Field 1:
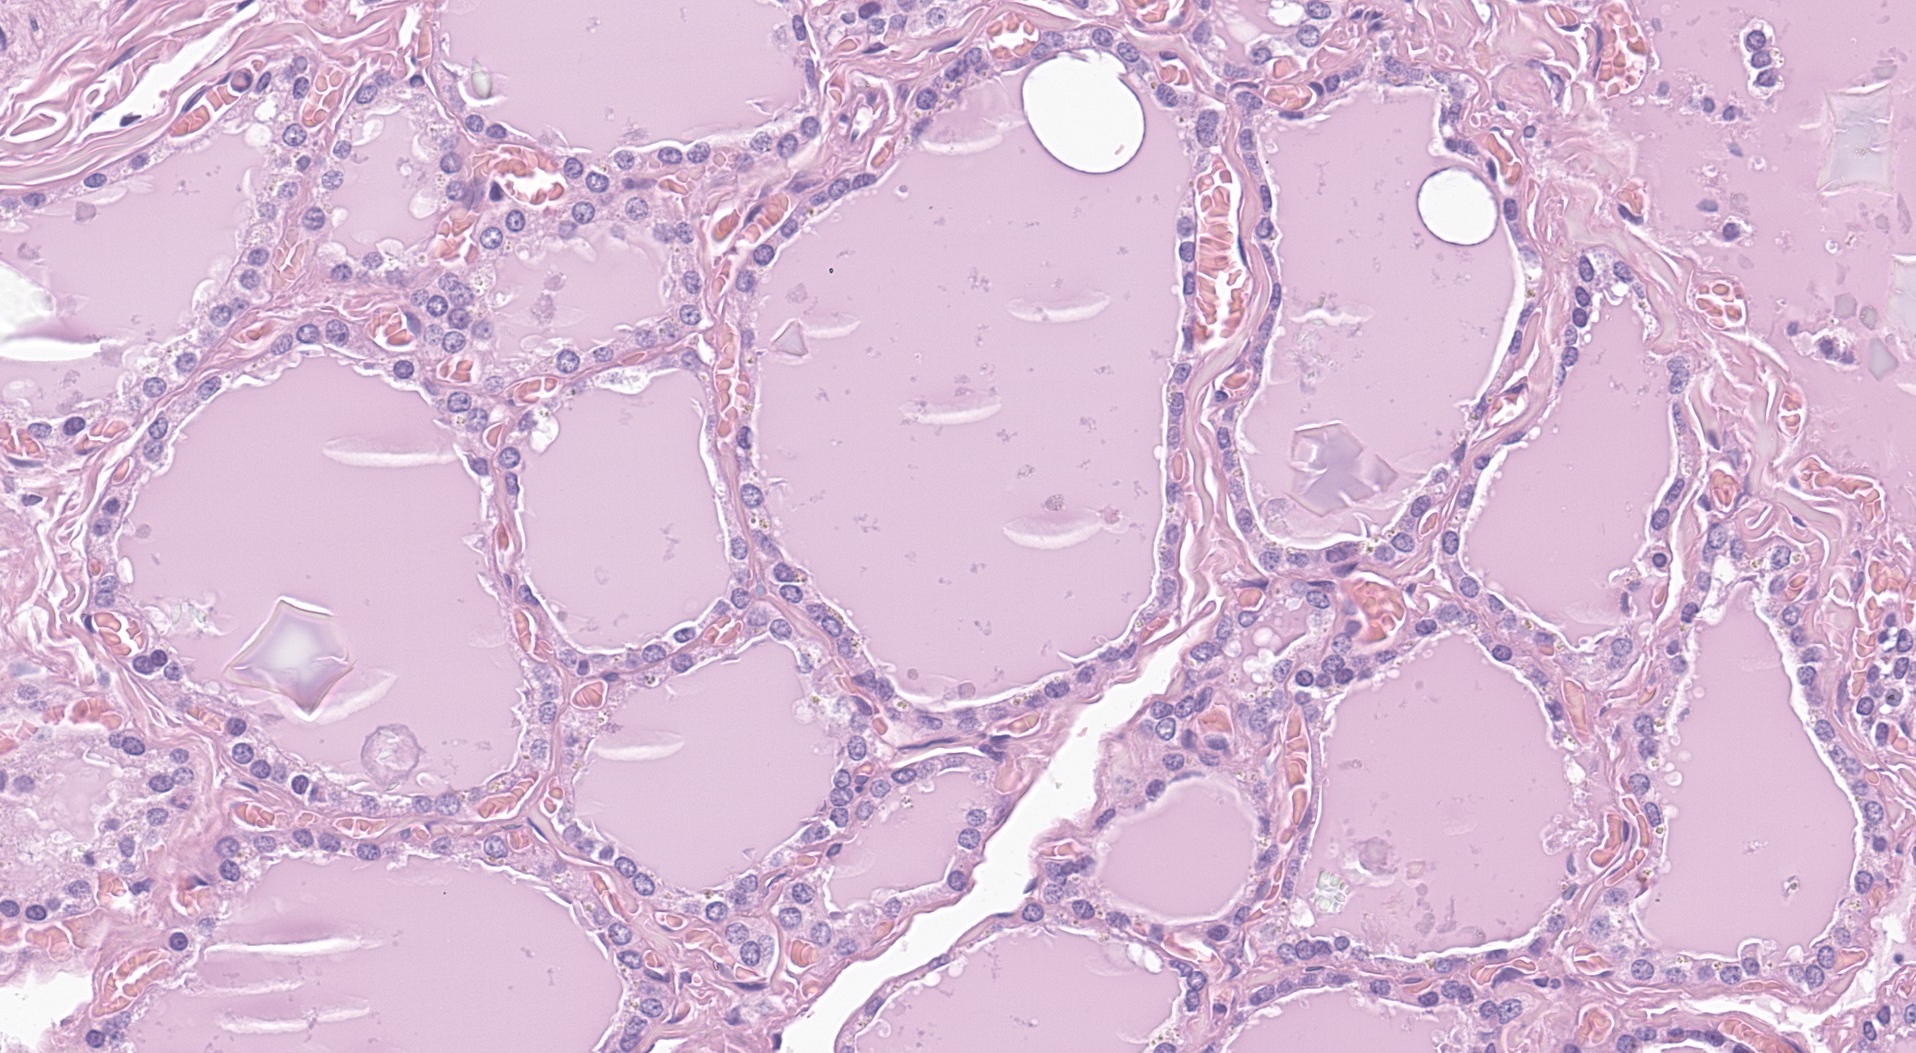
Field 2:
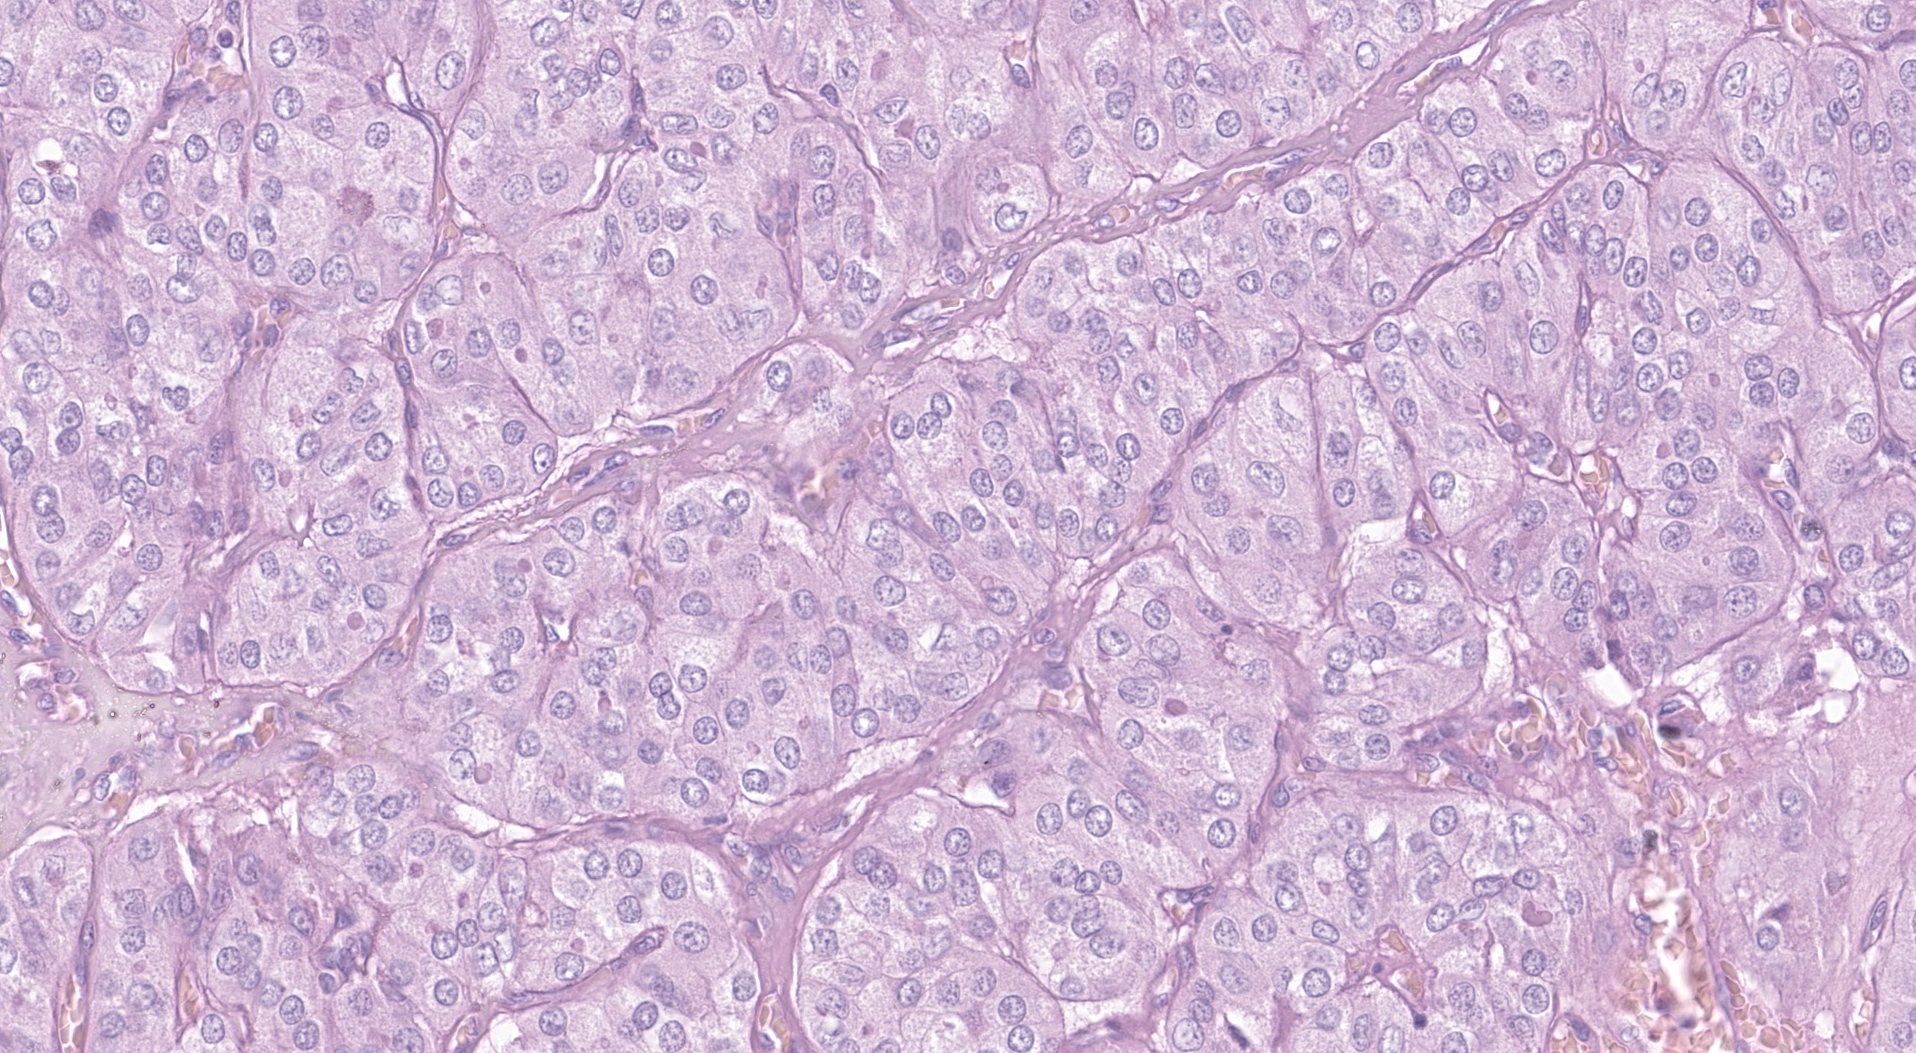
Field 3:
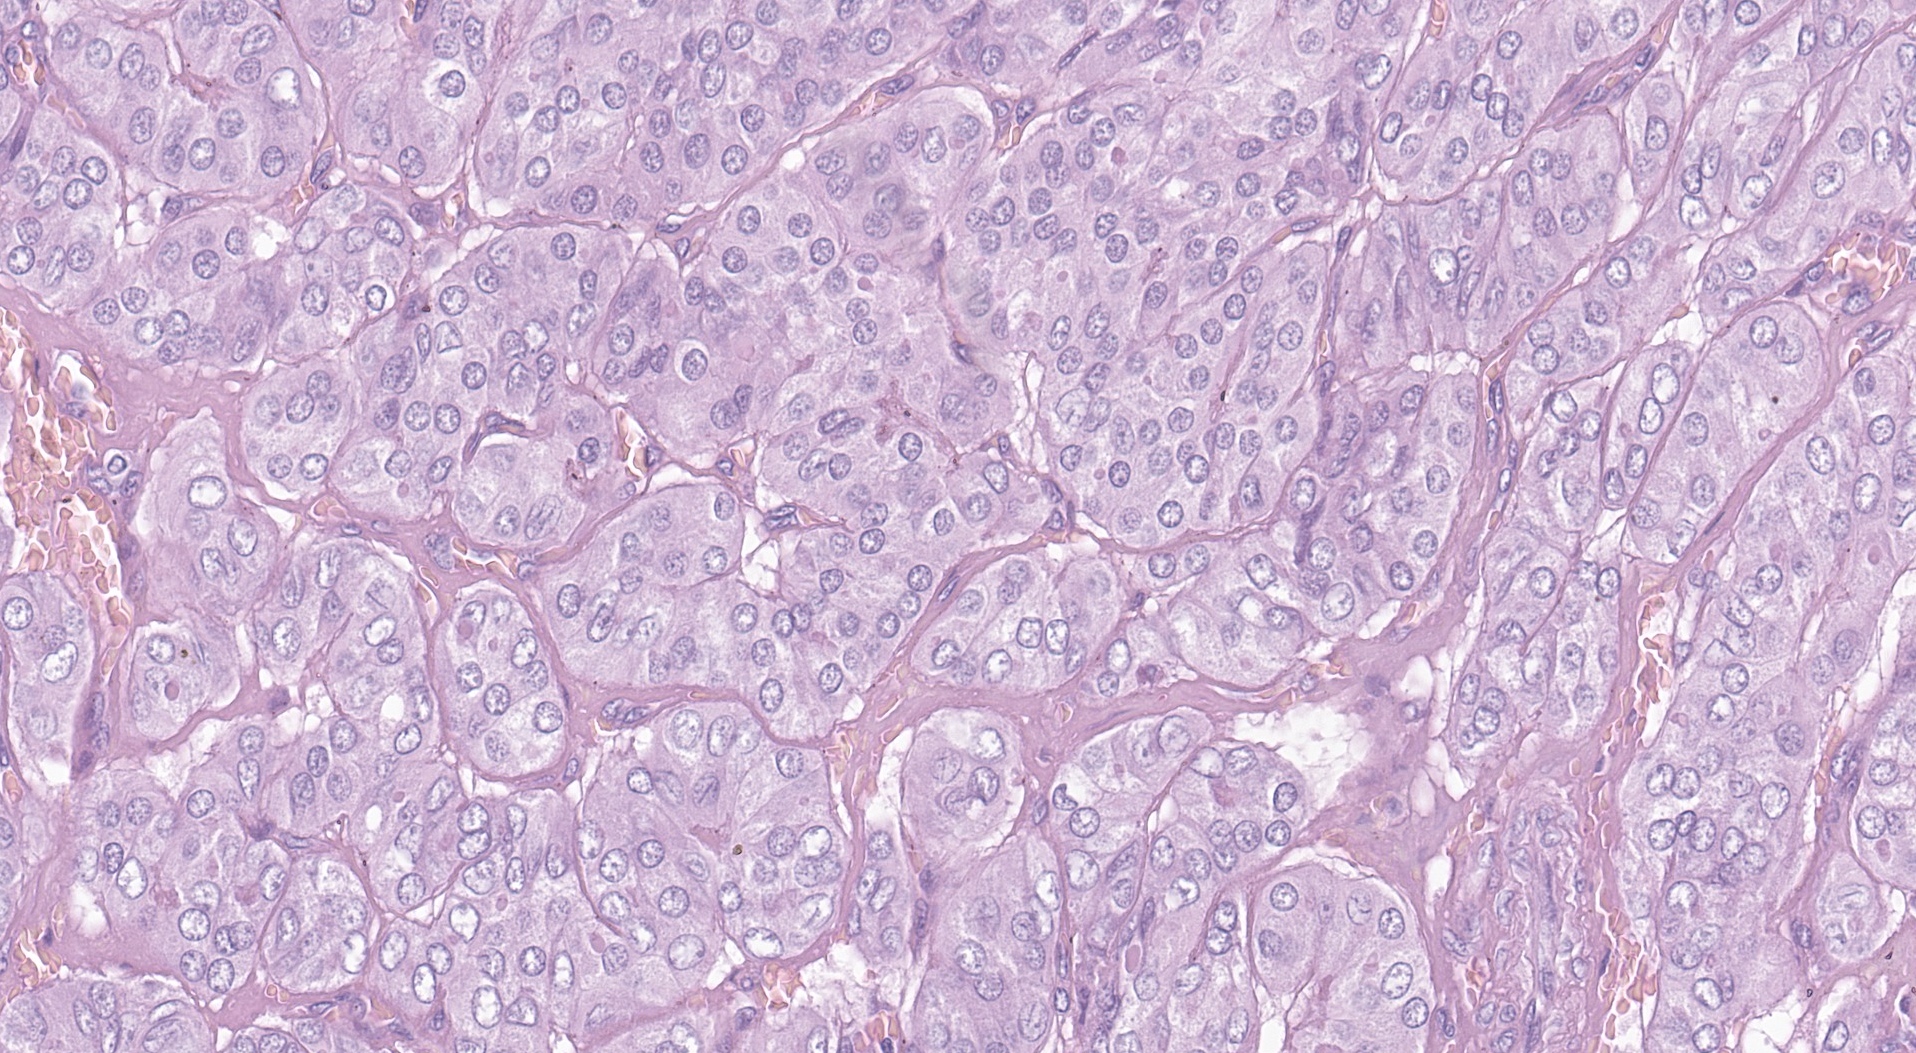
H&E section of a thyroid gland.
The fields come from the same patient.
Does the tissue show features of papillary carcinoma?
Field 1: no sign of papillary carcinoma.
Field 2: consistent with papillary carcinoma.
Field 3: consistent with papillary carcinoma.